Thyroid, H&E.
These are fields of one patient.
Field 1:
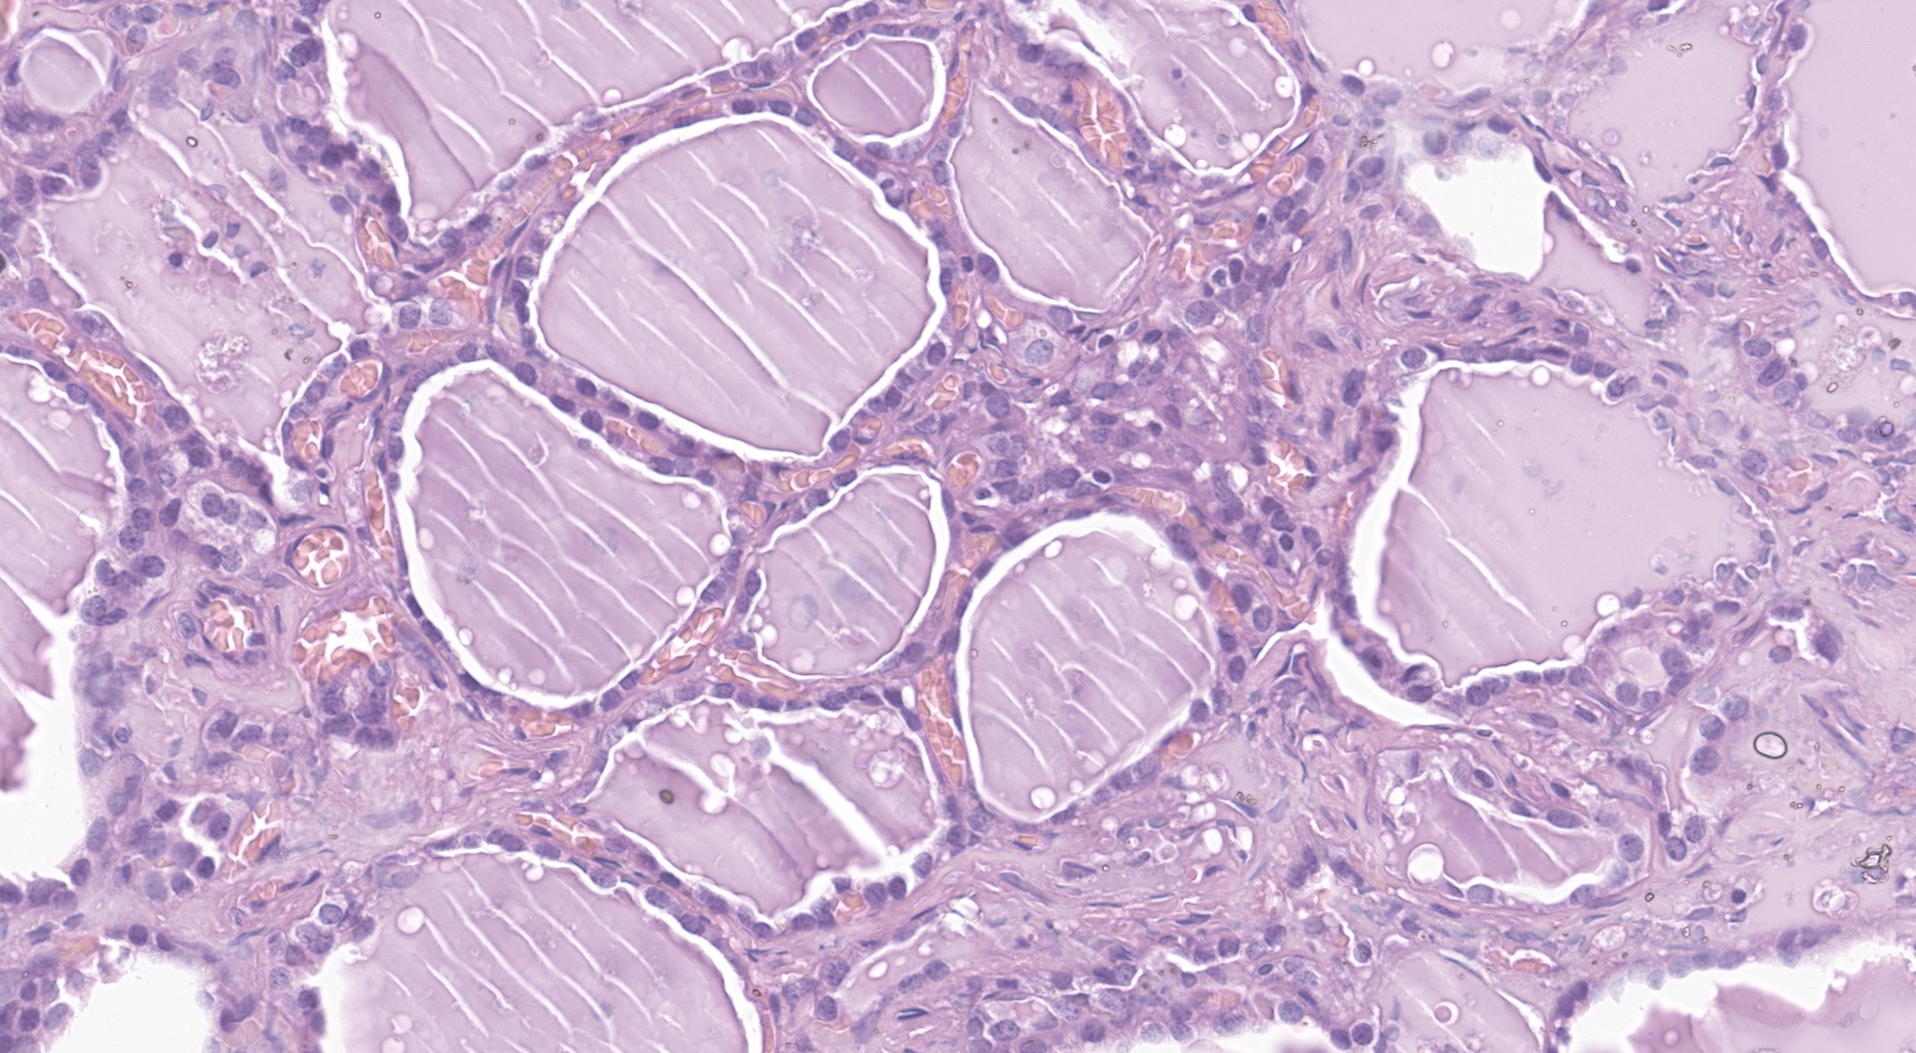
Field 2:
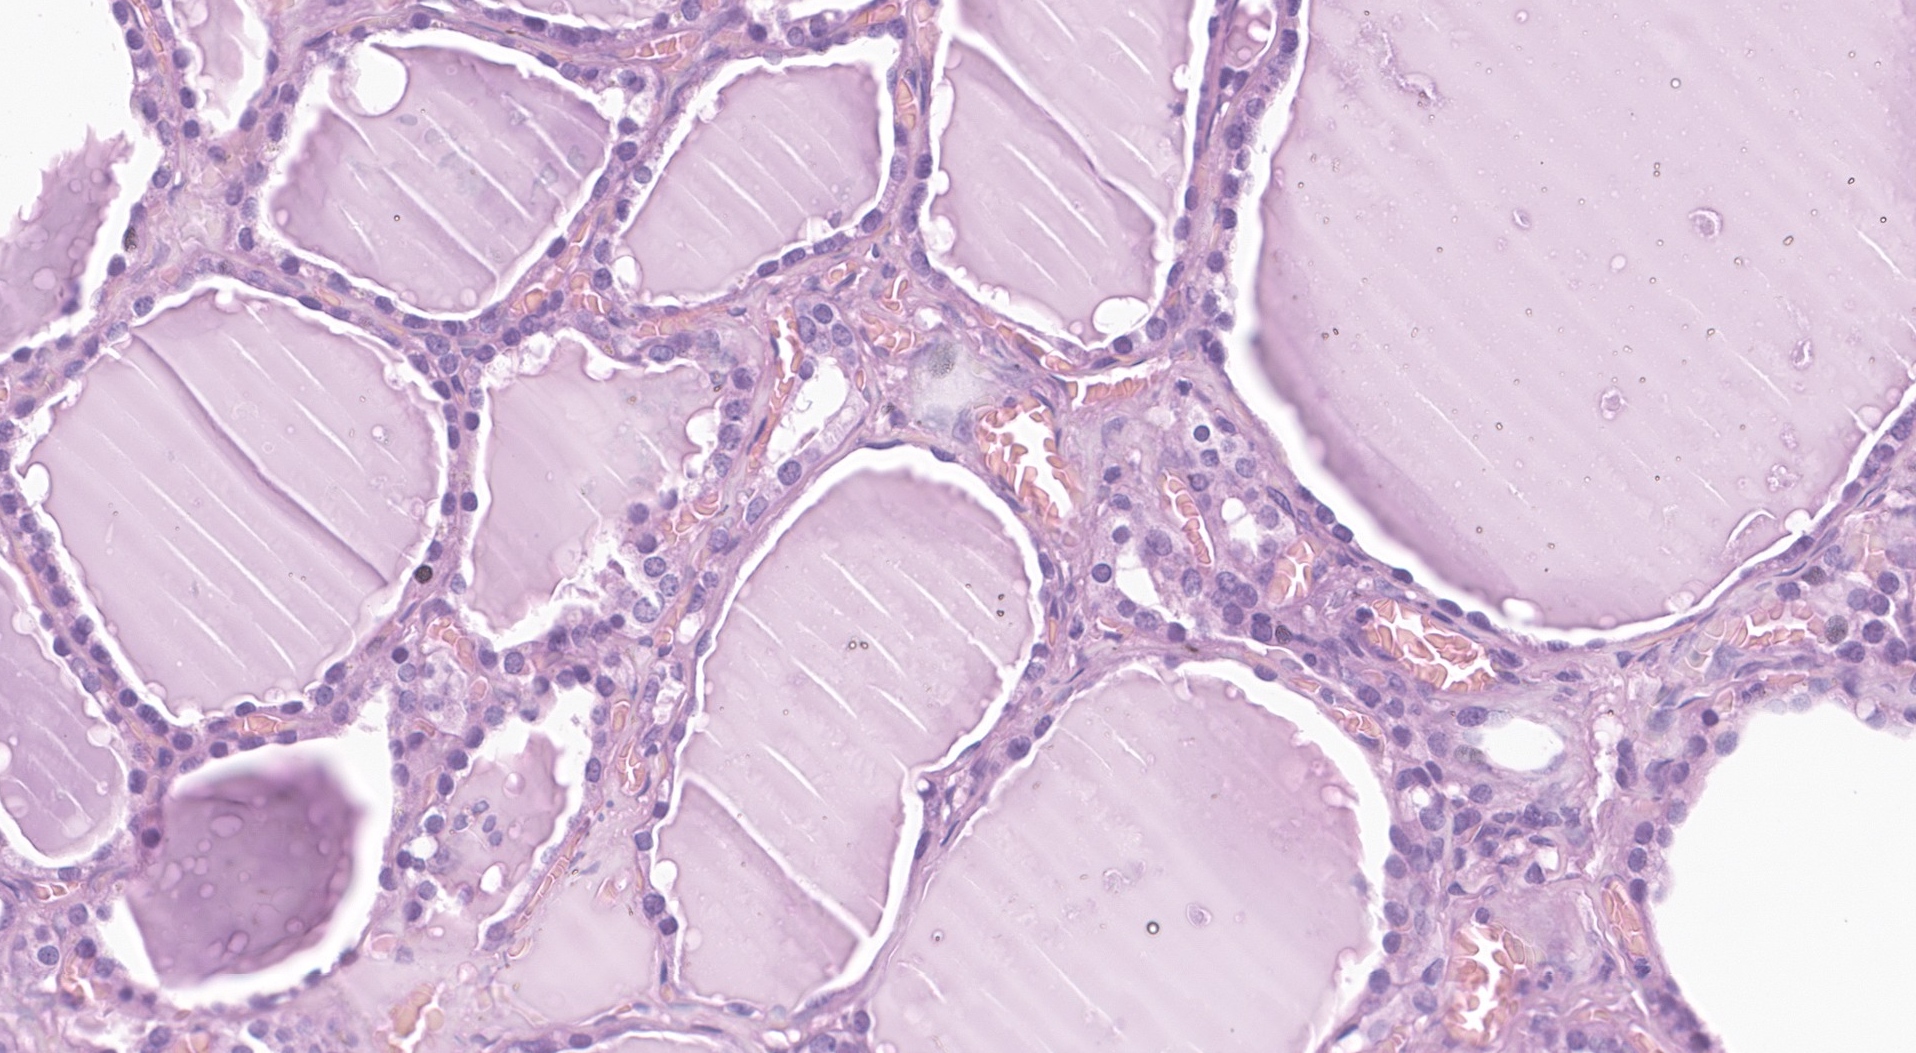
This thyroid tissue does not look like papillary carcinoma.